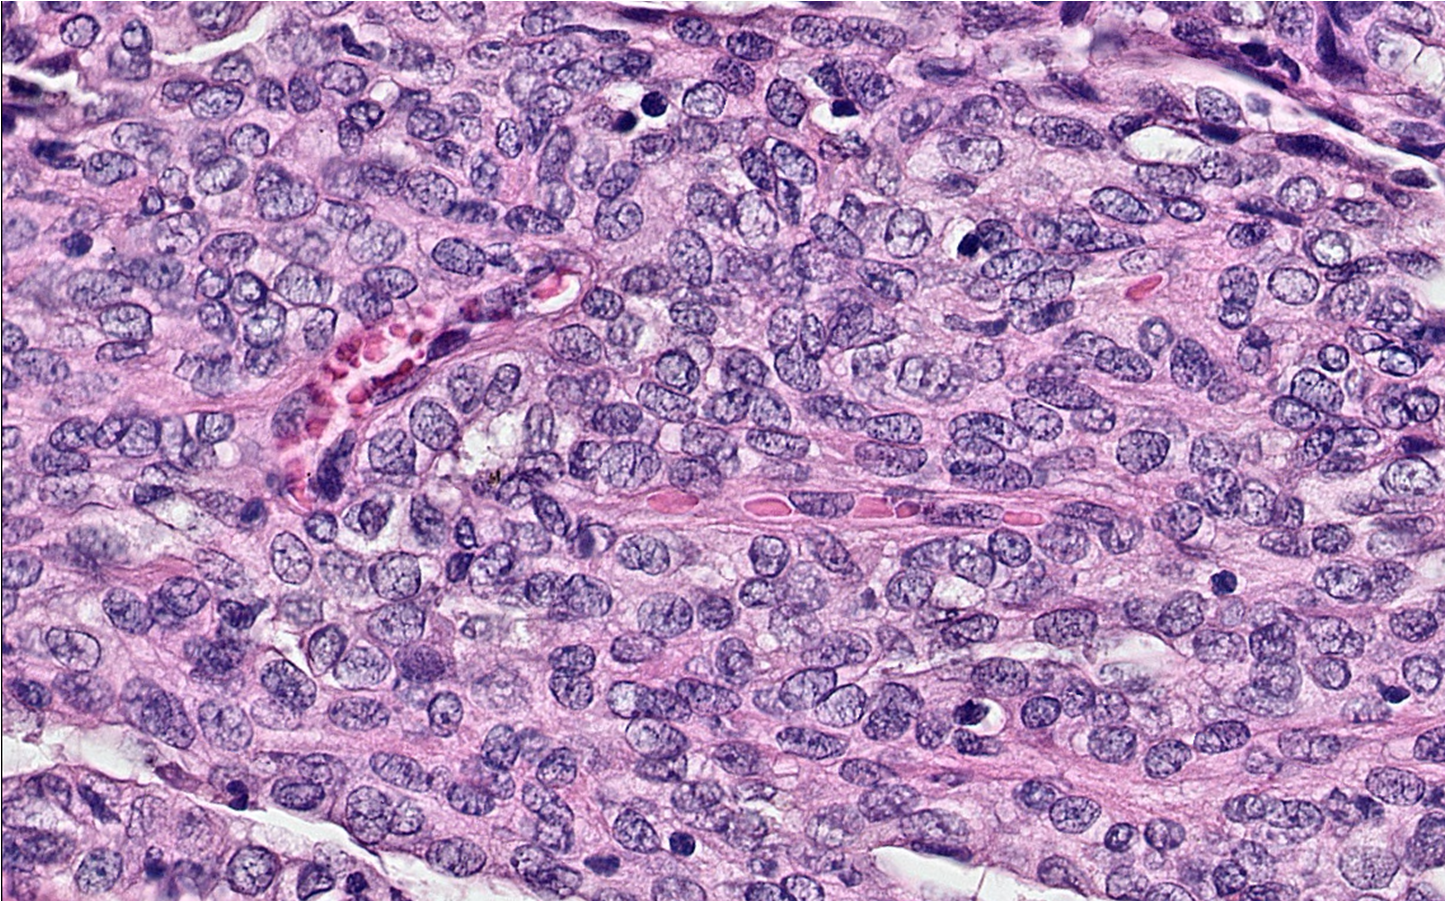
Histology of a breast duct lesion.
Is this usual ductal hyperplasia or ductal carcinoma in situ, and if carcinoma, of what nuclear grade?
Usual ductal hyperplasia (UDH).